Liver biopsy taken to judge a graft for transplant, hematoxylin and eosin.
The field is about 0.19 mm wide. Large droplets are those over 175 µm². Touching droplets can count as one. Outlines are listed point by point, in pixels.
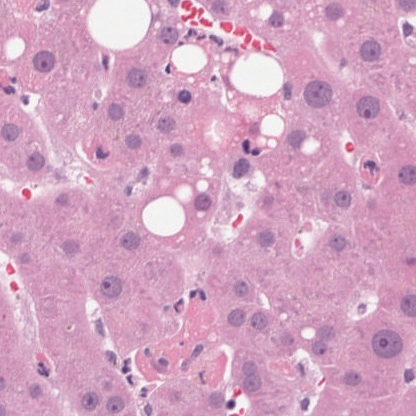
Steatosis: about 5% of the tissue area
Pattern: mostly large droplets by area
Droplets: 4 large droplets (about 4% of the tissue) and about 25 small droplets